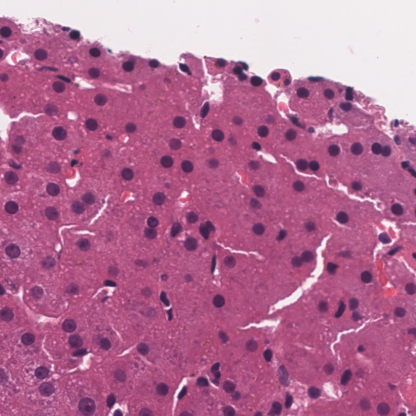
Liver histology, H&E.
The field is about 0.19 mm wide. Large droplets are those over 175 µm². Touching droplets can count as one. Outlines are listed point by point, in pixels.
Steatosis: under 0.5% of the tissue area
Pattern: a single small droplet
Droplets: 1 small fat droplet